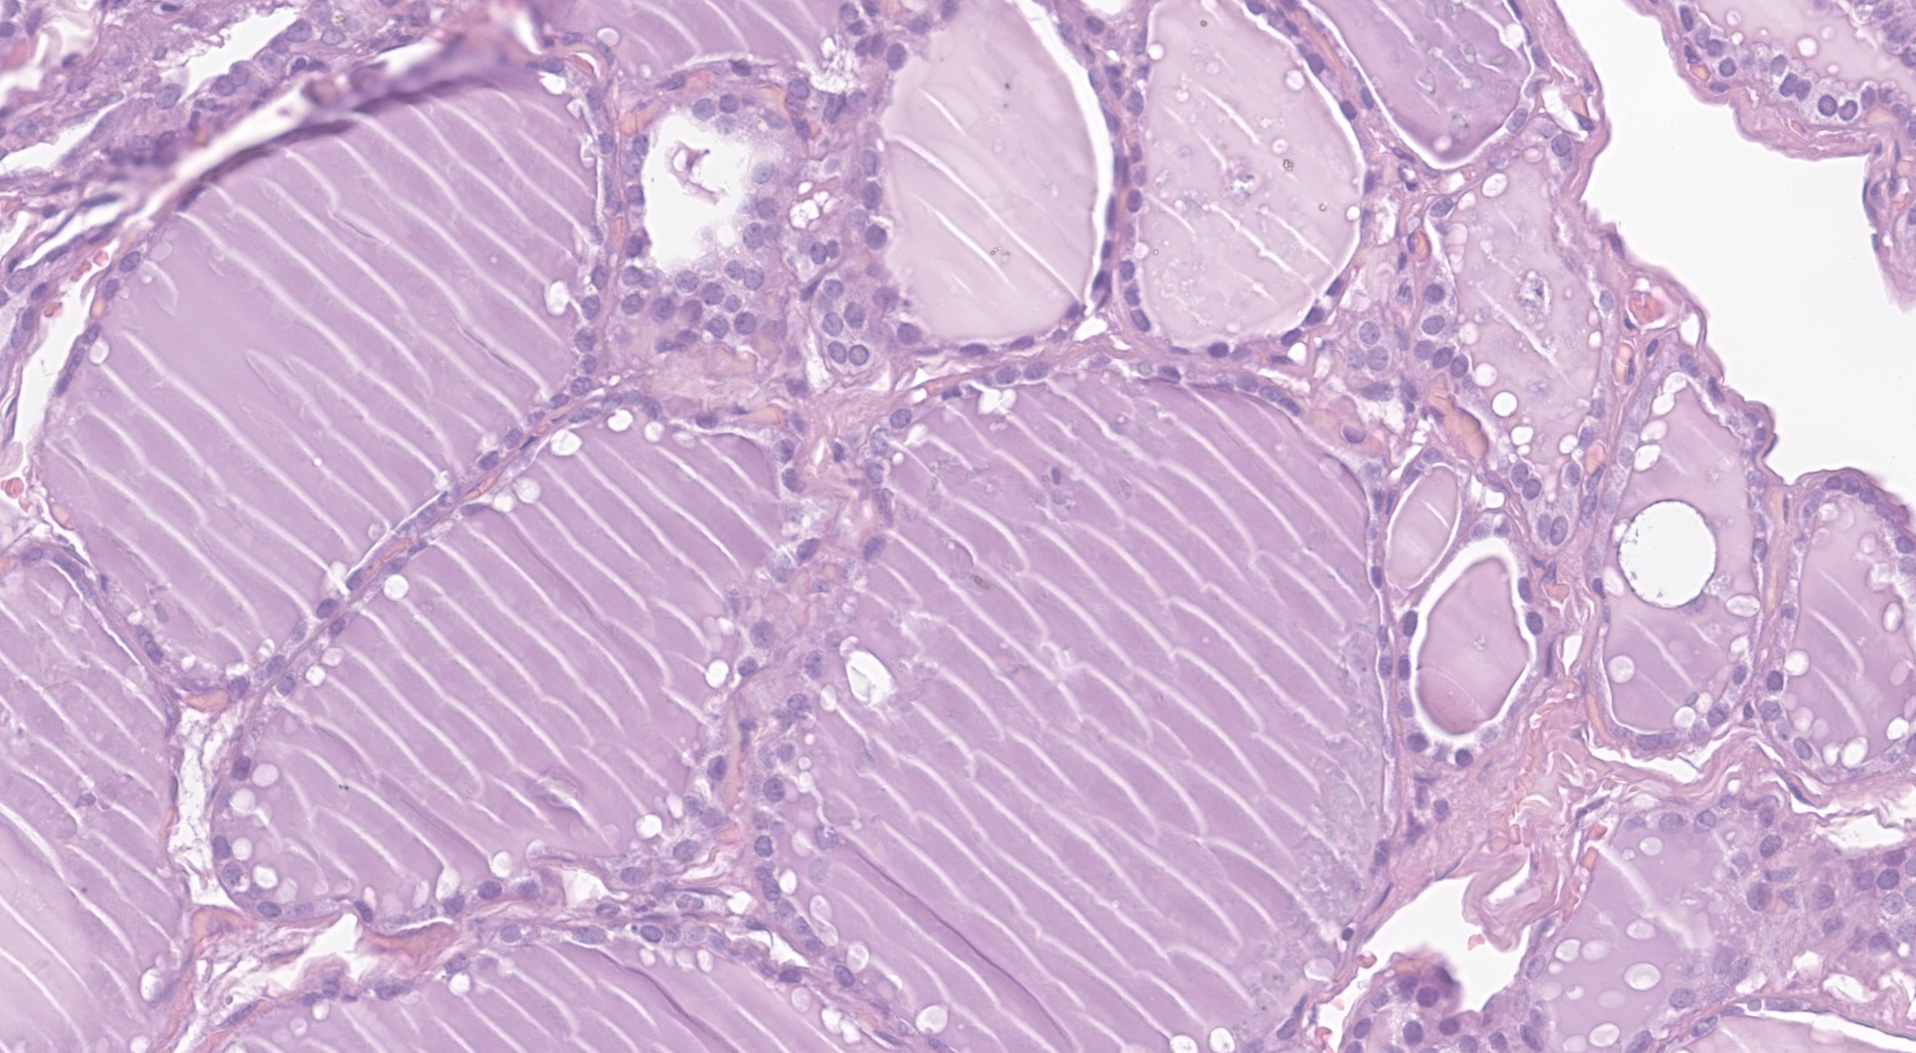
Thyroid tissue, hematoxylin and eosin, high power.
Microscopy: thyroid tissue without features of papillary carcinoma.